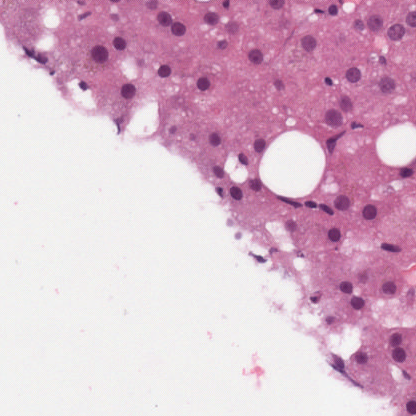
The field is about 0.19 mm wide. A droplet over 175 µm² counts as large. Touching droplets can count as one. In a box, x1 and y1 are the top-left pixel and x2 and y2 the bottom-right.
Liver histology, H&E.
Steatosis: about 6% of the tissue area
Pattern: mostly large droplets by area
Droplets: 2 large droplets (about 5% of the tissue) and 6 small droplets